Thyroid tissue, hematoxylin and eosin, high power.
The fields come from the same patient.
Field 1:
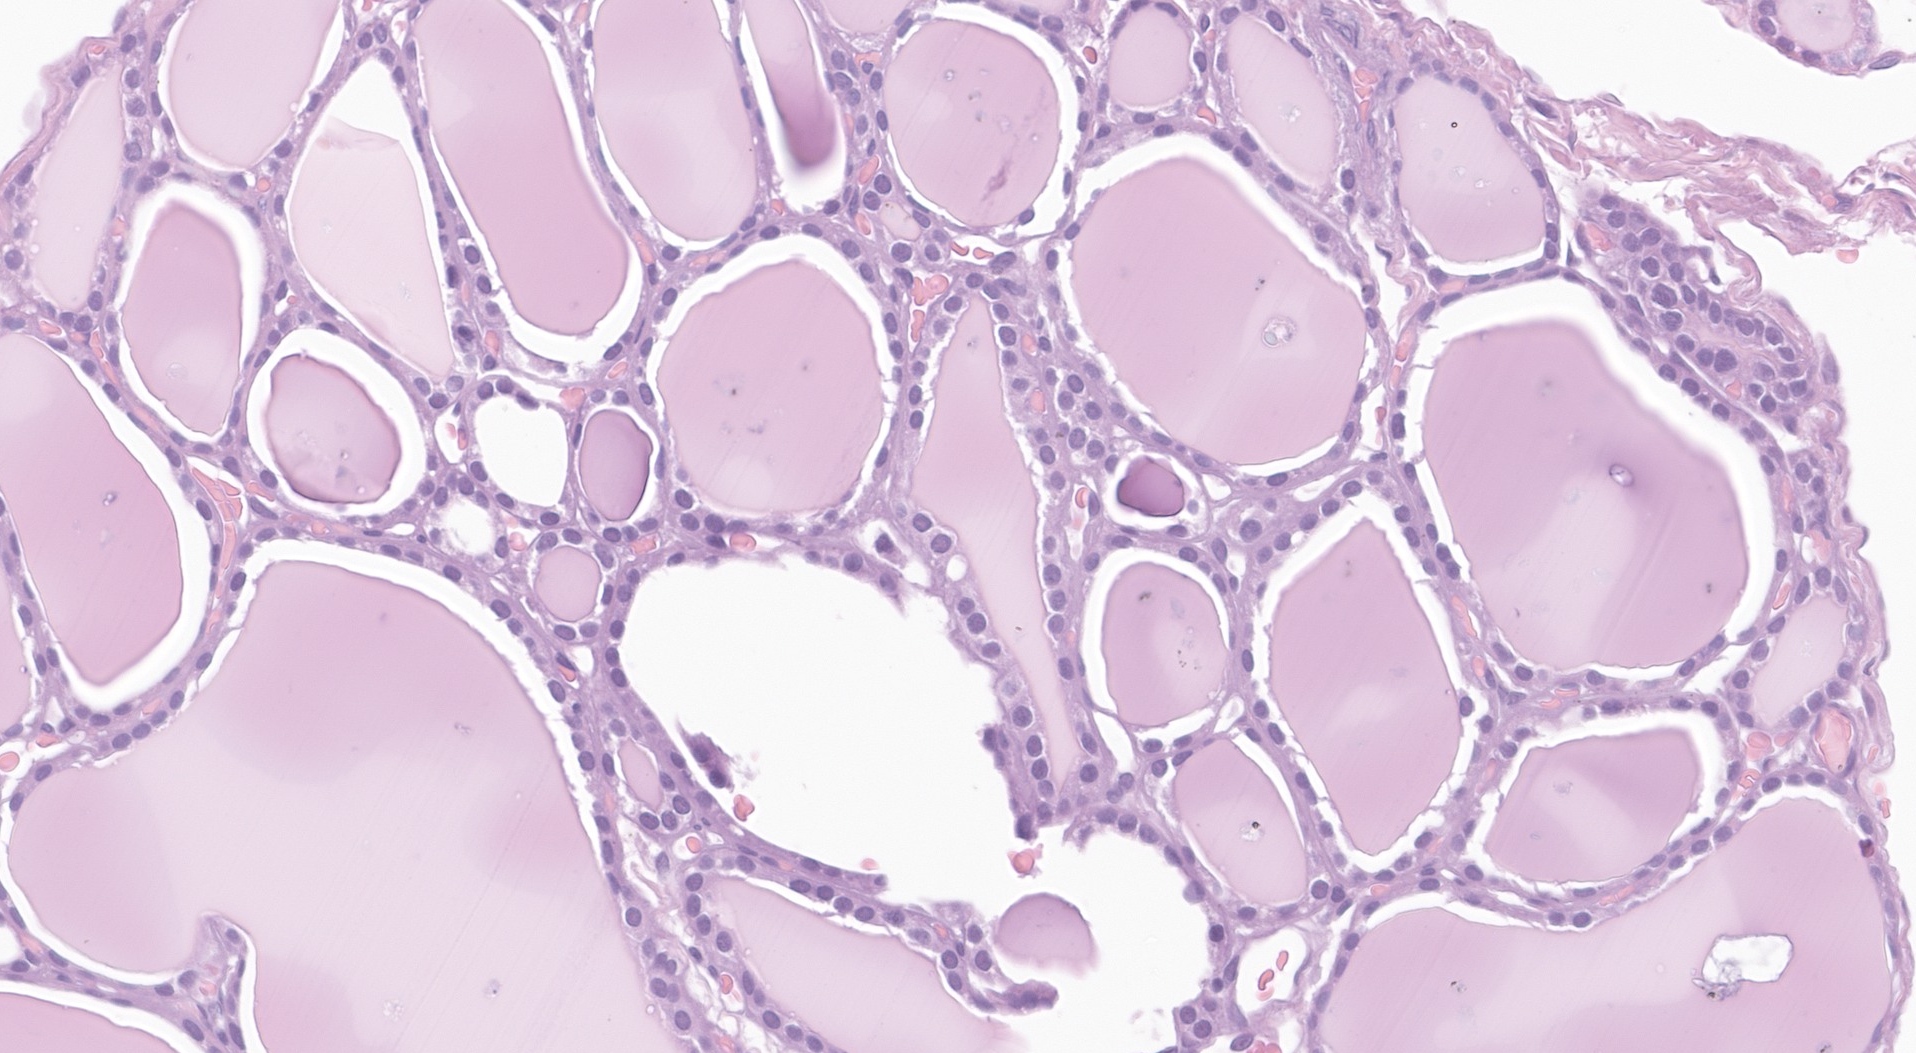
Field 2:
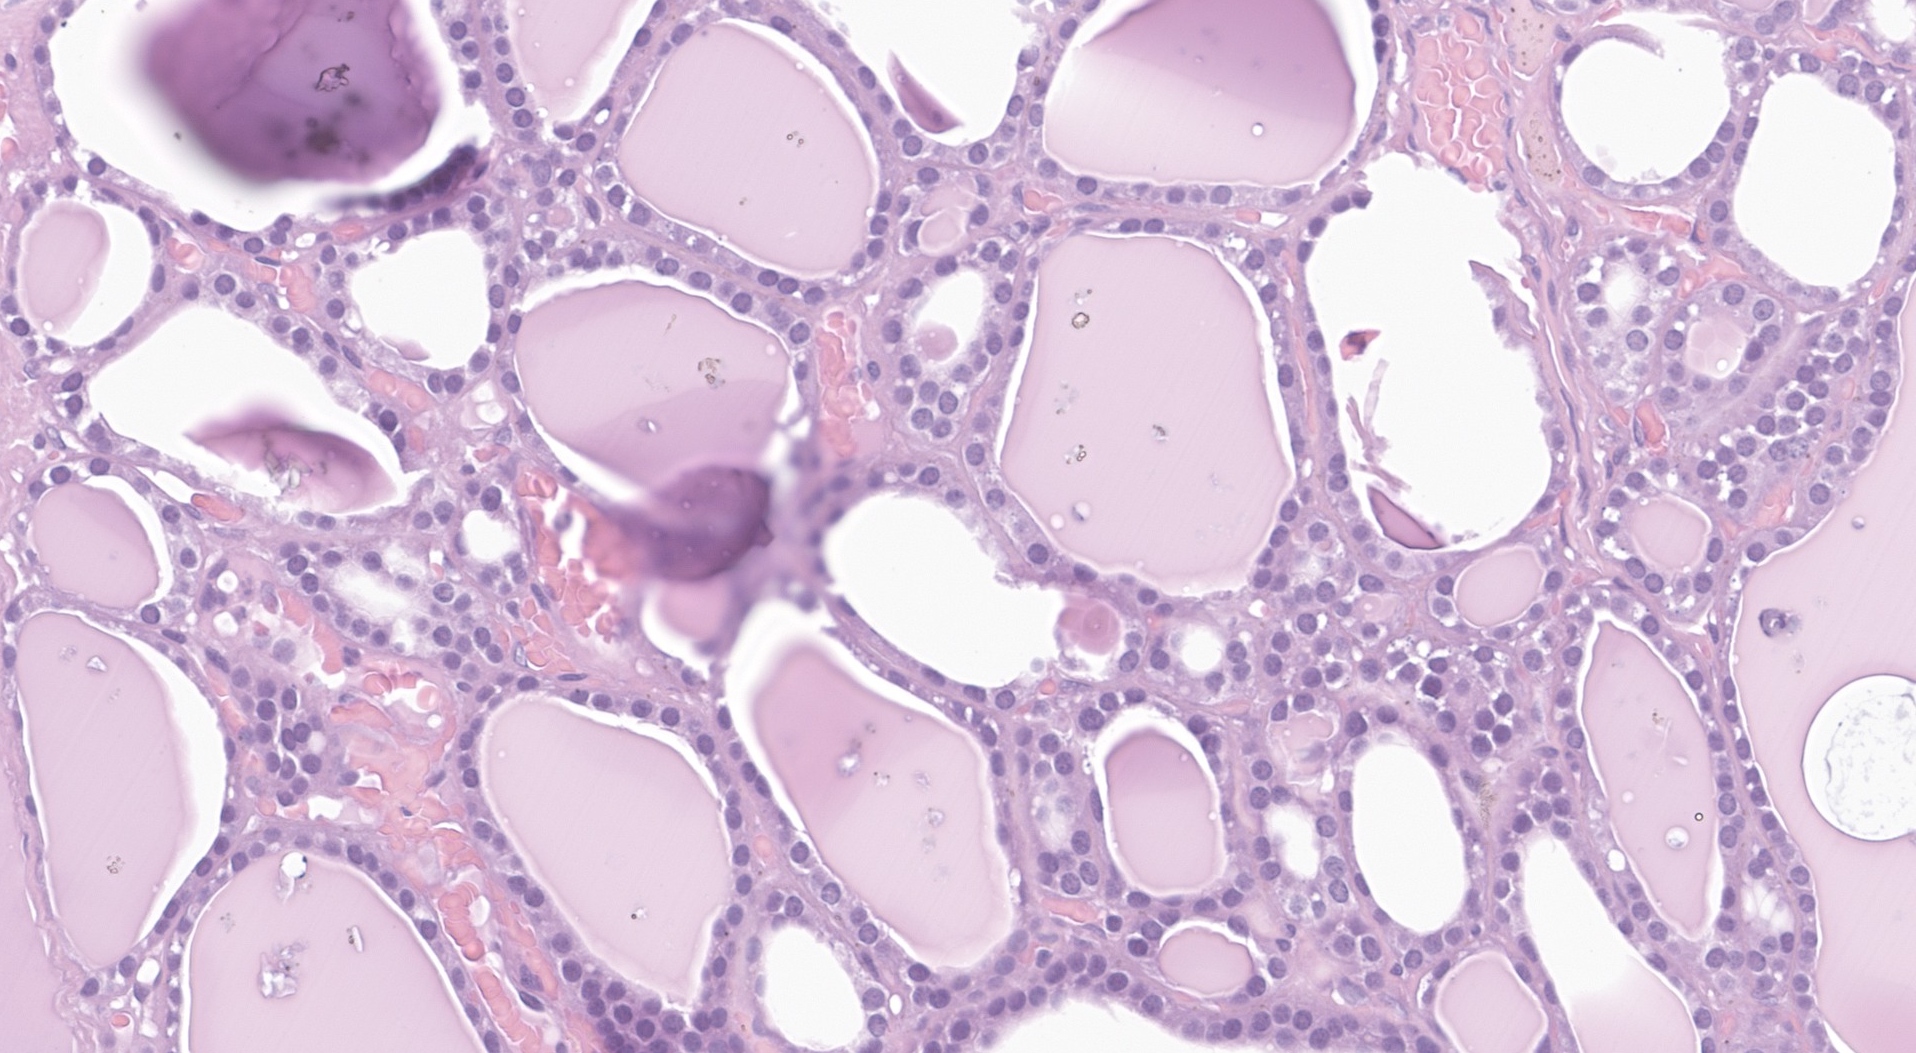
Features of papillary thyroid carcinoma are not seen.